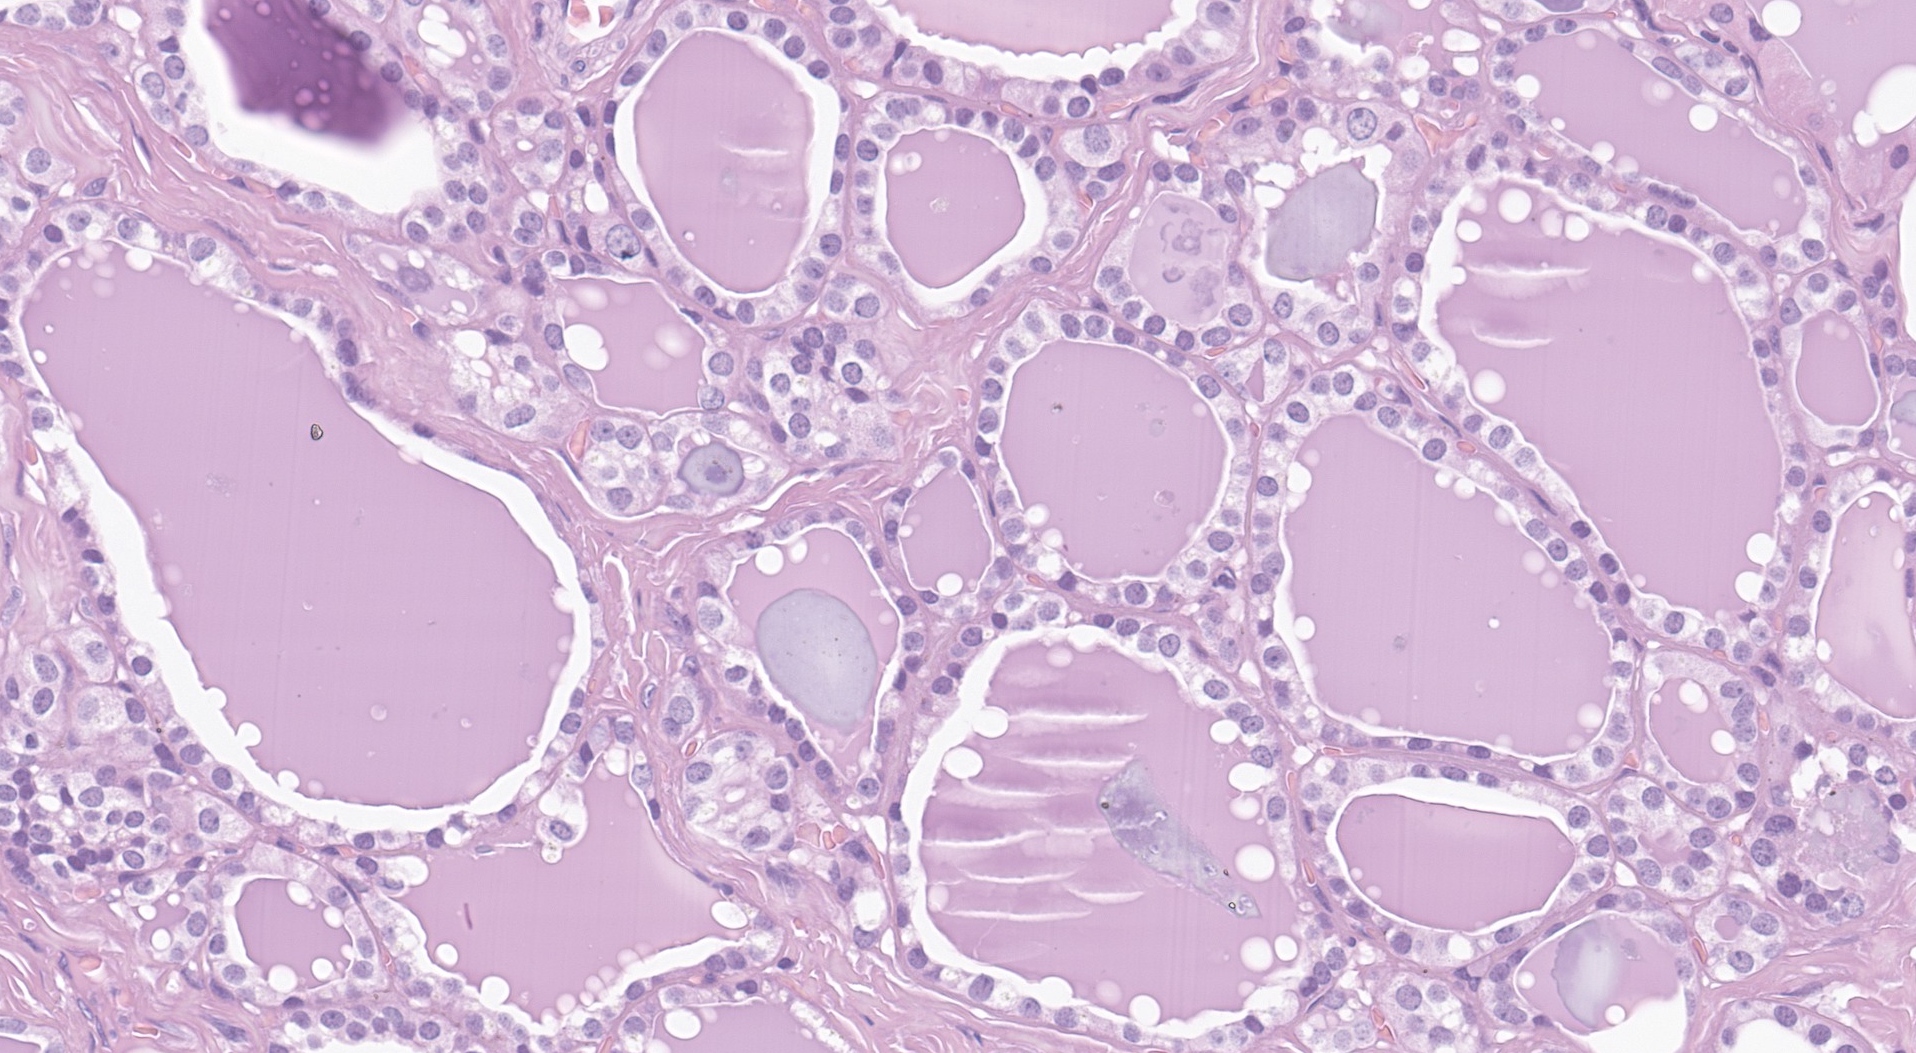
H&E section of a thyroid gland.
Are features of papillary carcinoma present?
No. This thyroid tissue does not look like papillary carcinoma.